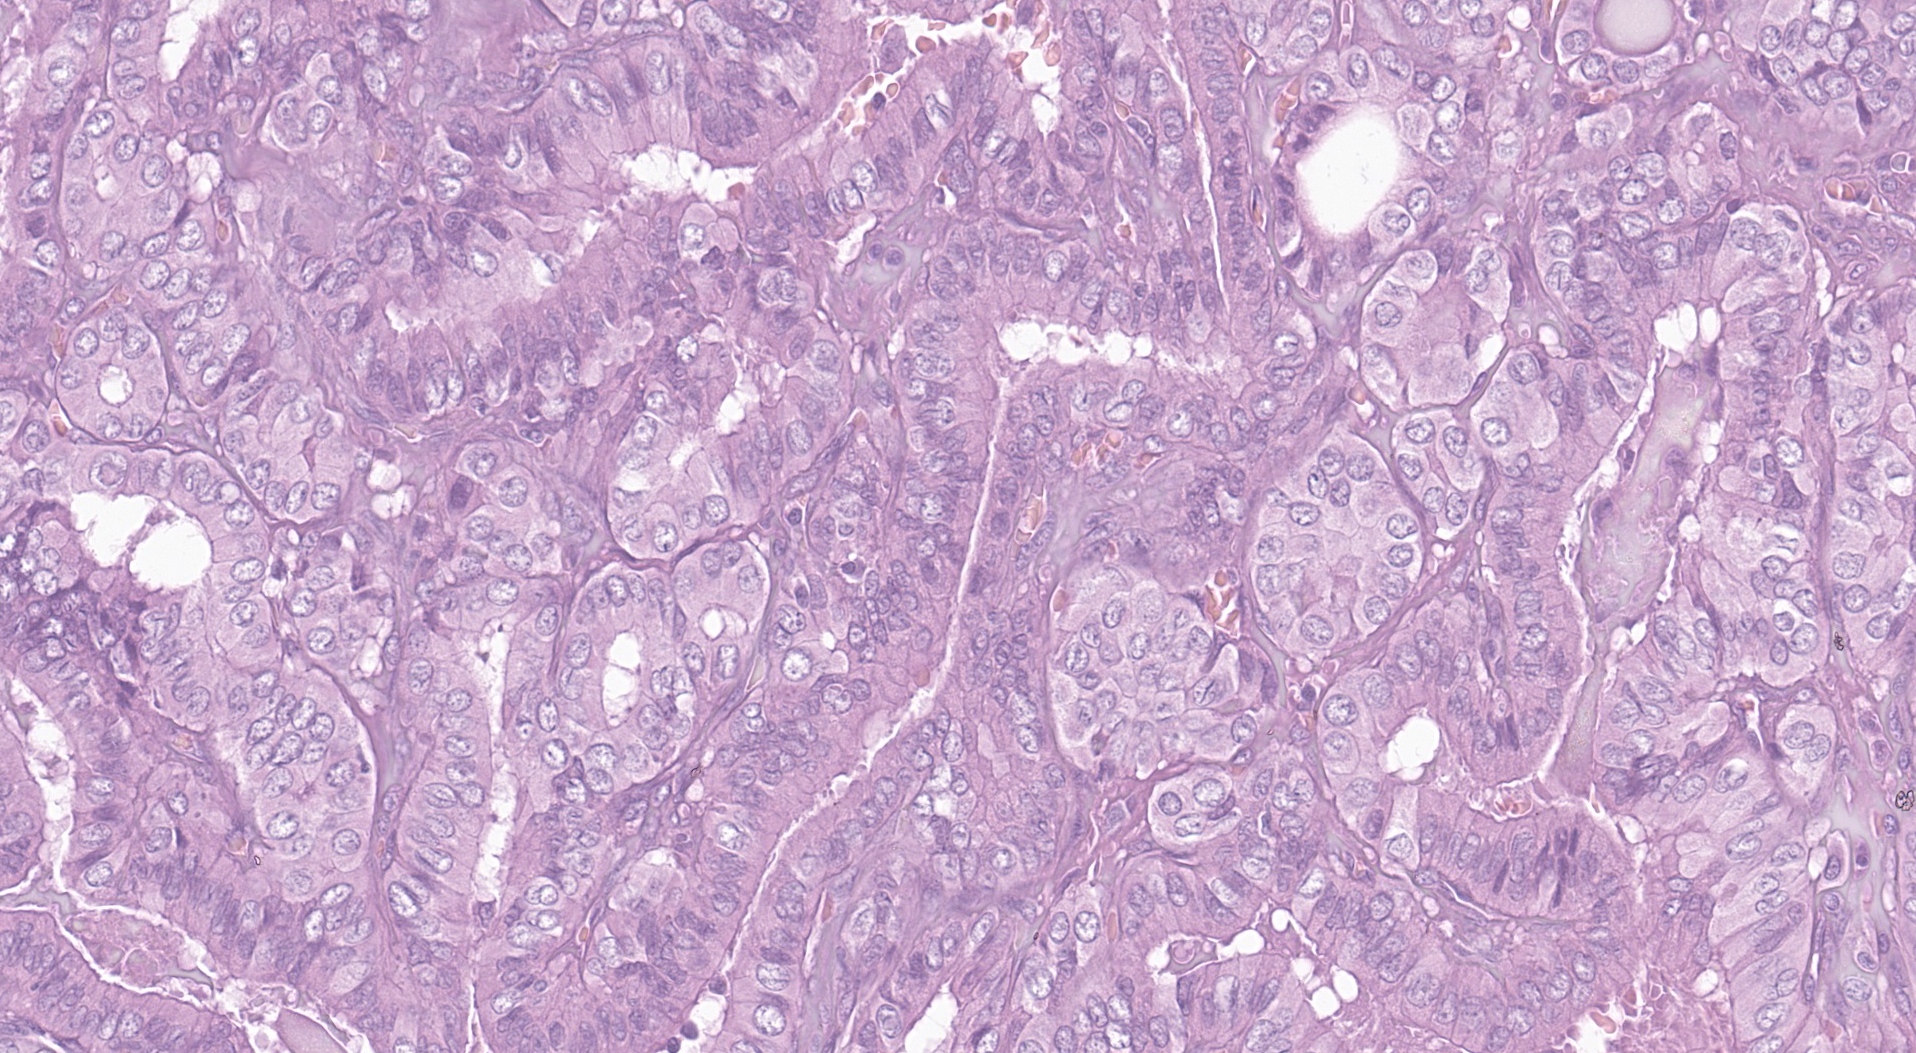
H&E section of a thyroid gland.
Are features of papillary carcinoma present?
Yes. The tissue shows features of papillary thyroid carcinoma.